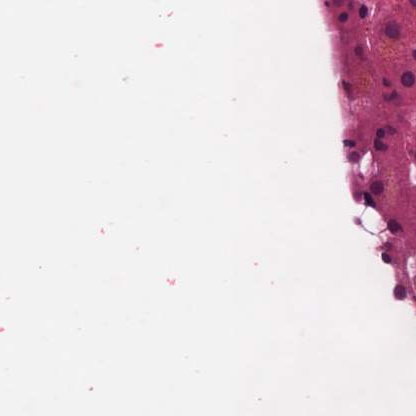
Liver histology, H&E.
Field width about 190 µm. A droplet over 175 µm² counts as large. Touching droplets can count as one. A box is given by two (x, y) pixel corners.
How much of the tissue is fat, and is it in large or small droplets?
Under 0.5%.
A single small droplet.